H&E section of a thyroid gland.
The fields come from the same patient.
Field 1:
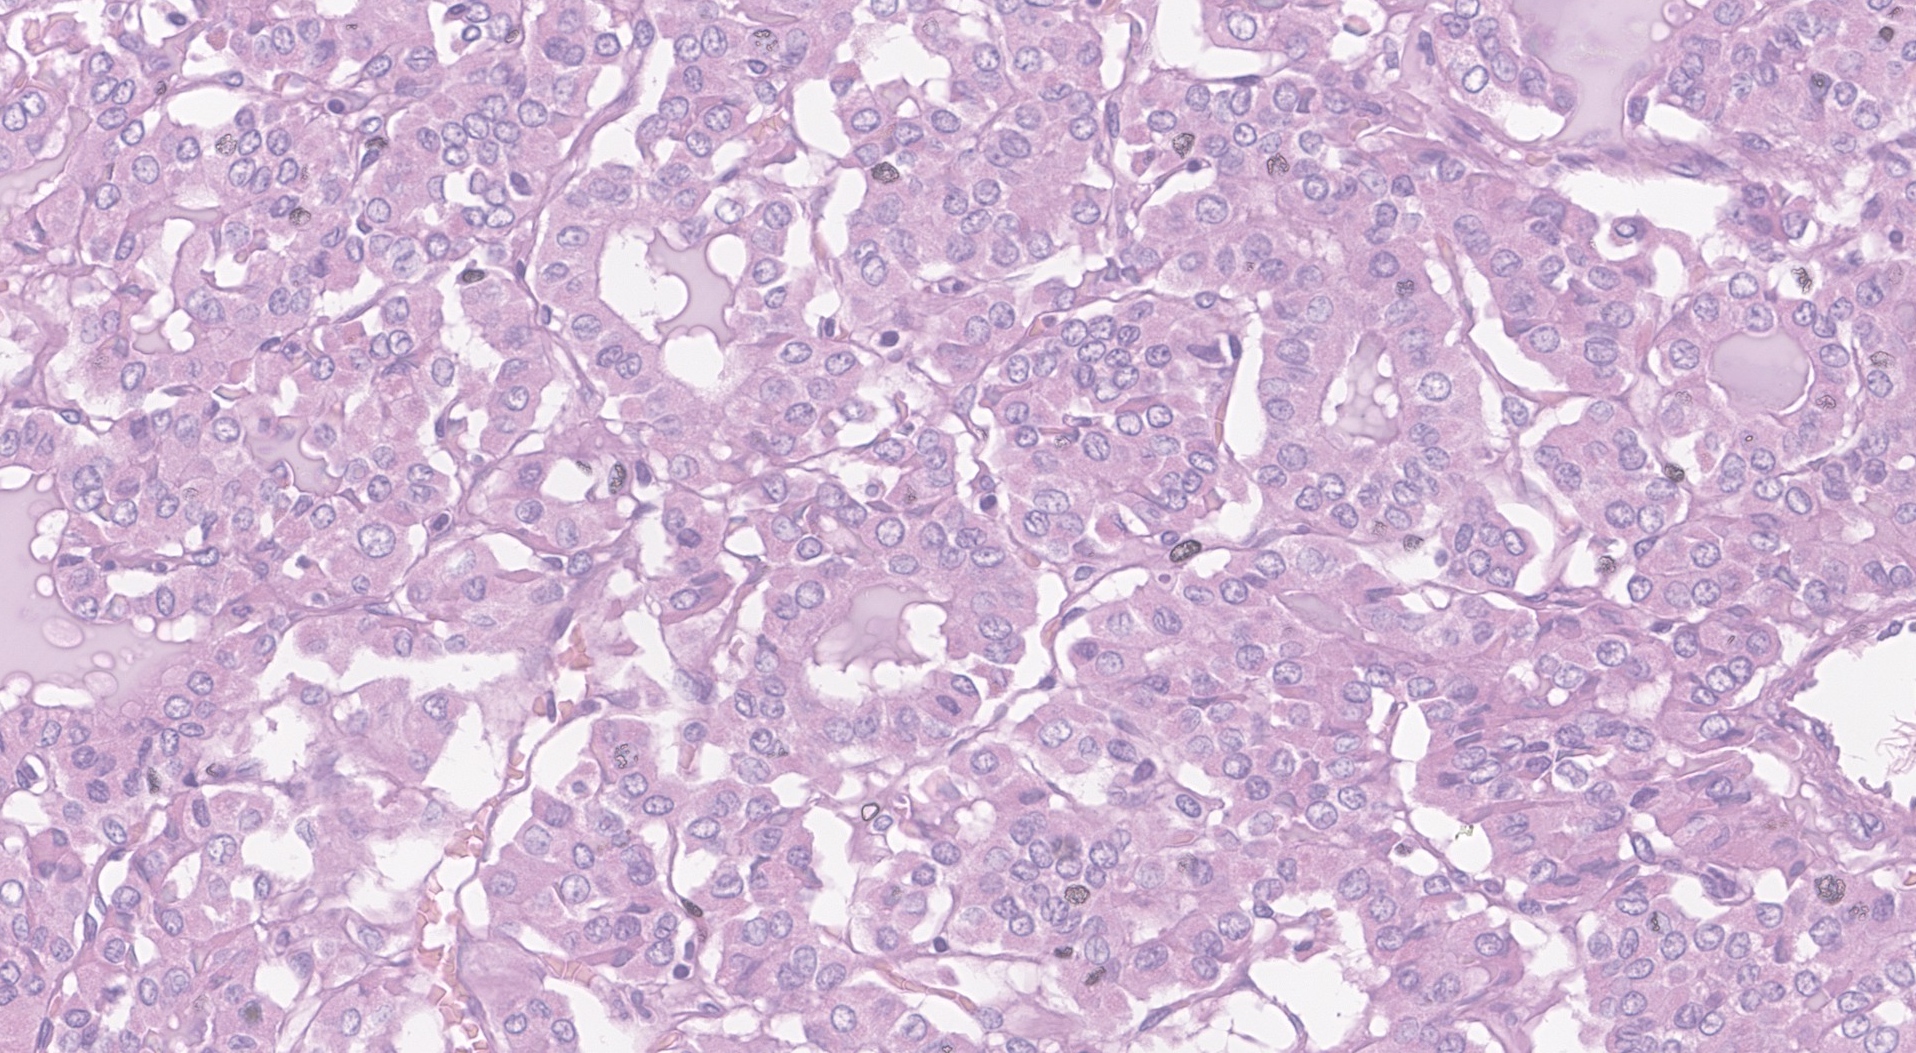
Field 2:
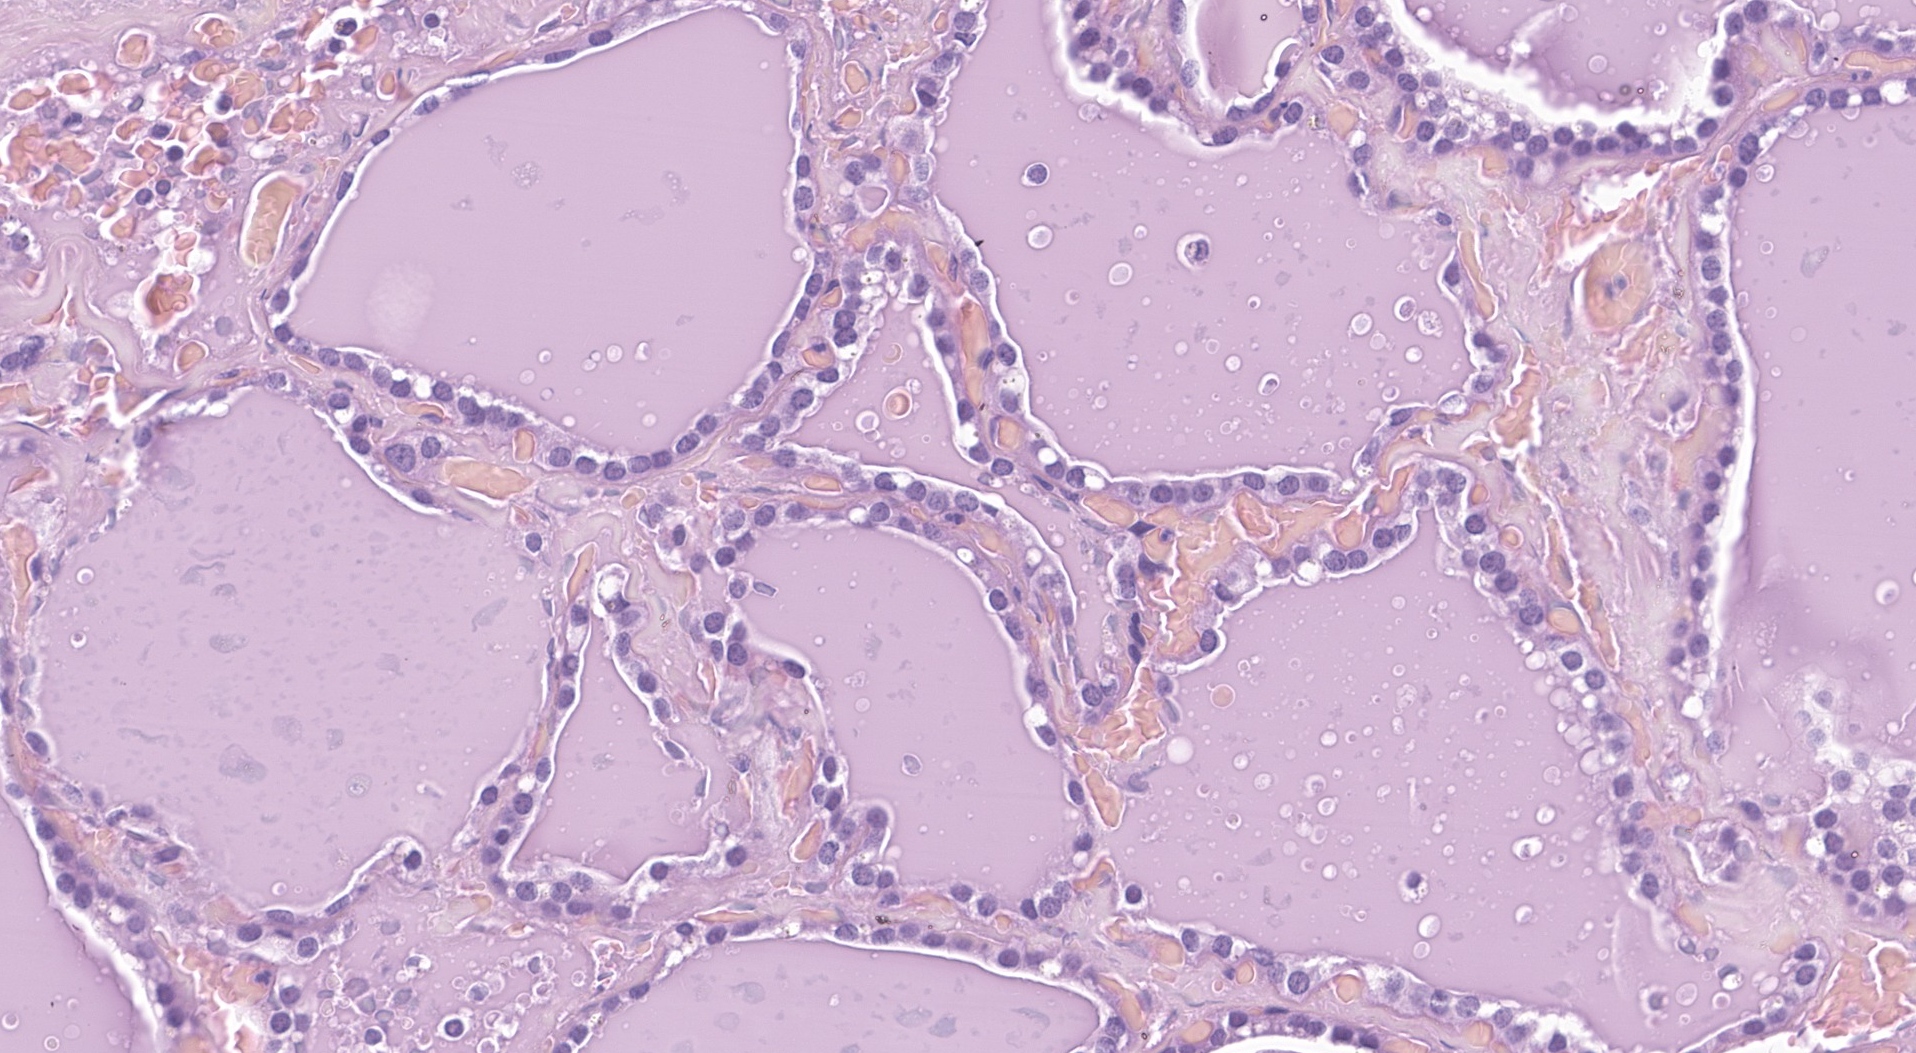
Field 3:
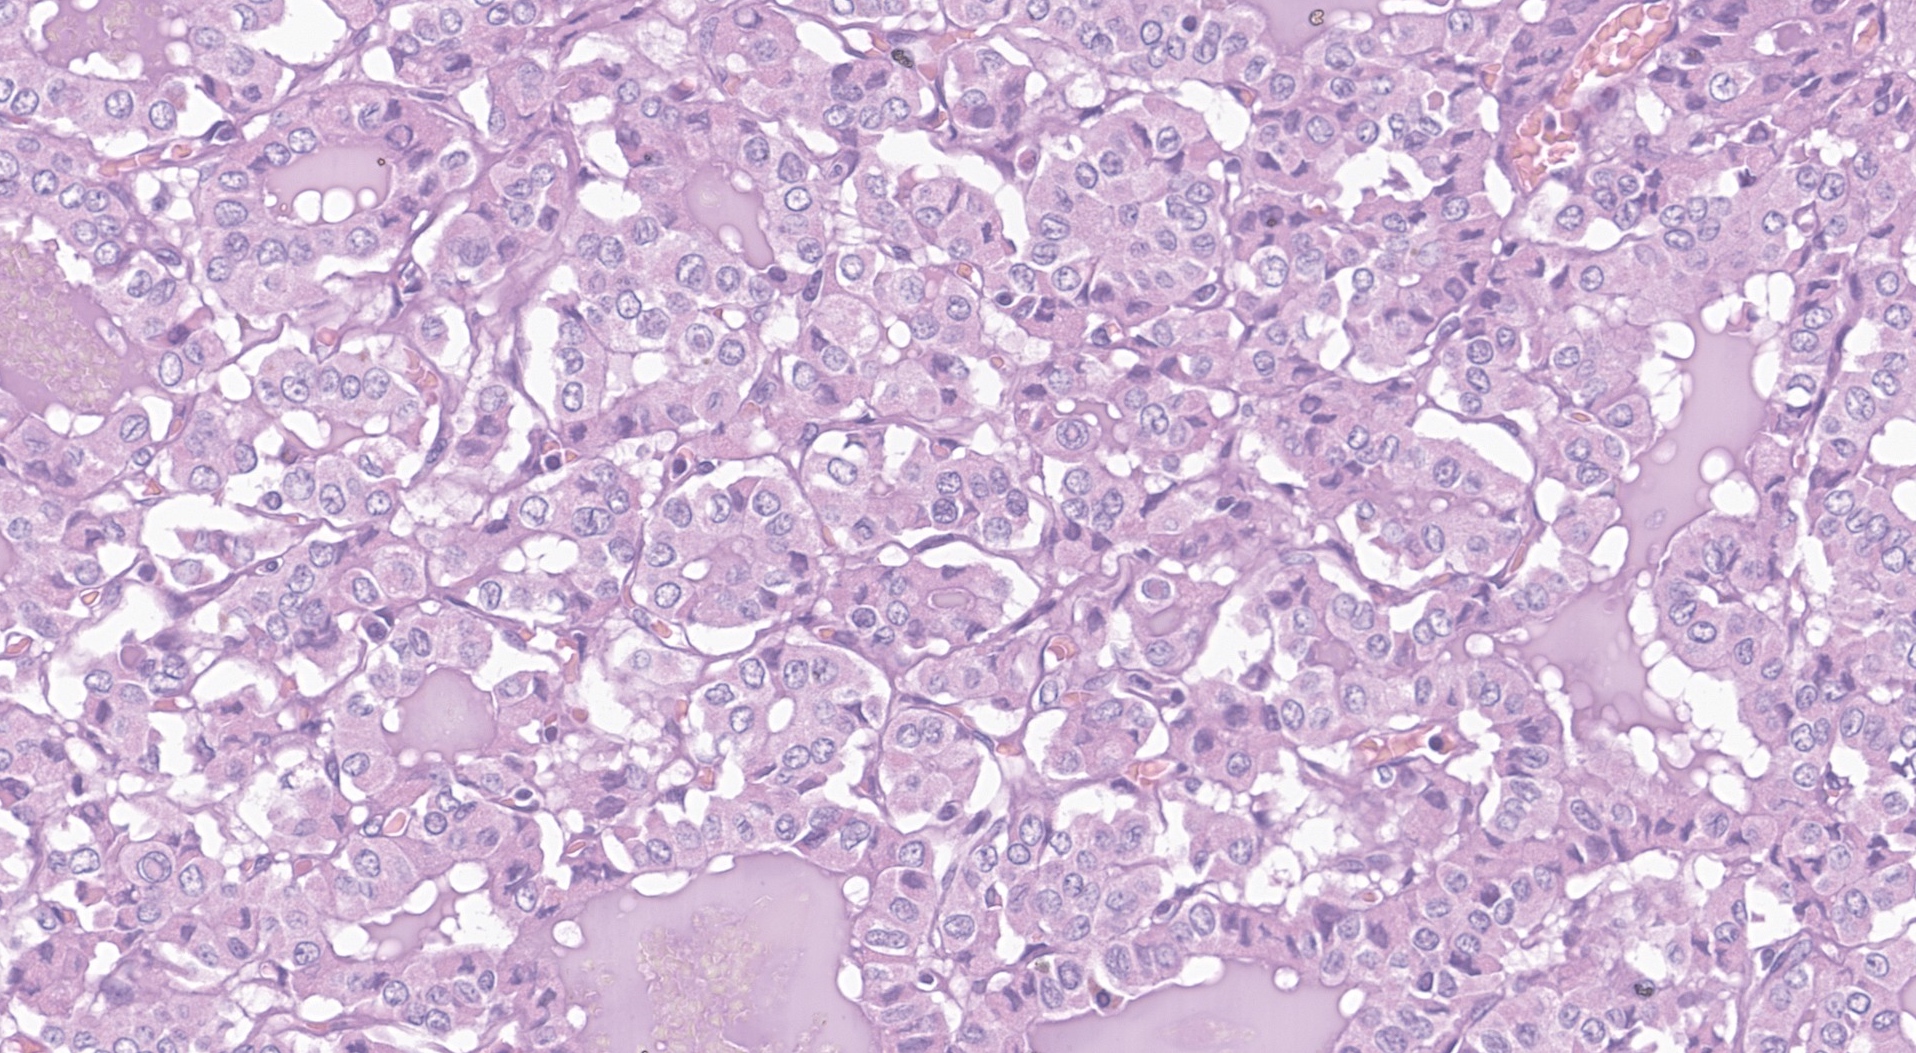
Field 1: consistent with papillary carcinoma.
Field 2: no sign of papillary carcinoma.
Field 3: consistent with papillary carcinoma.